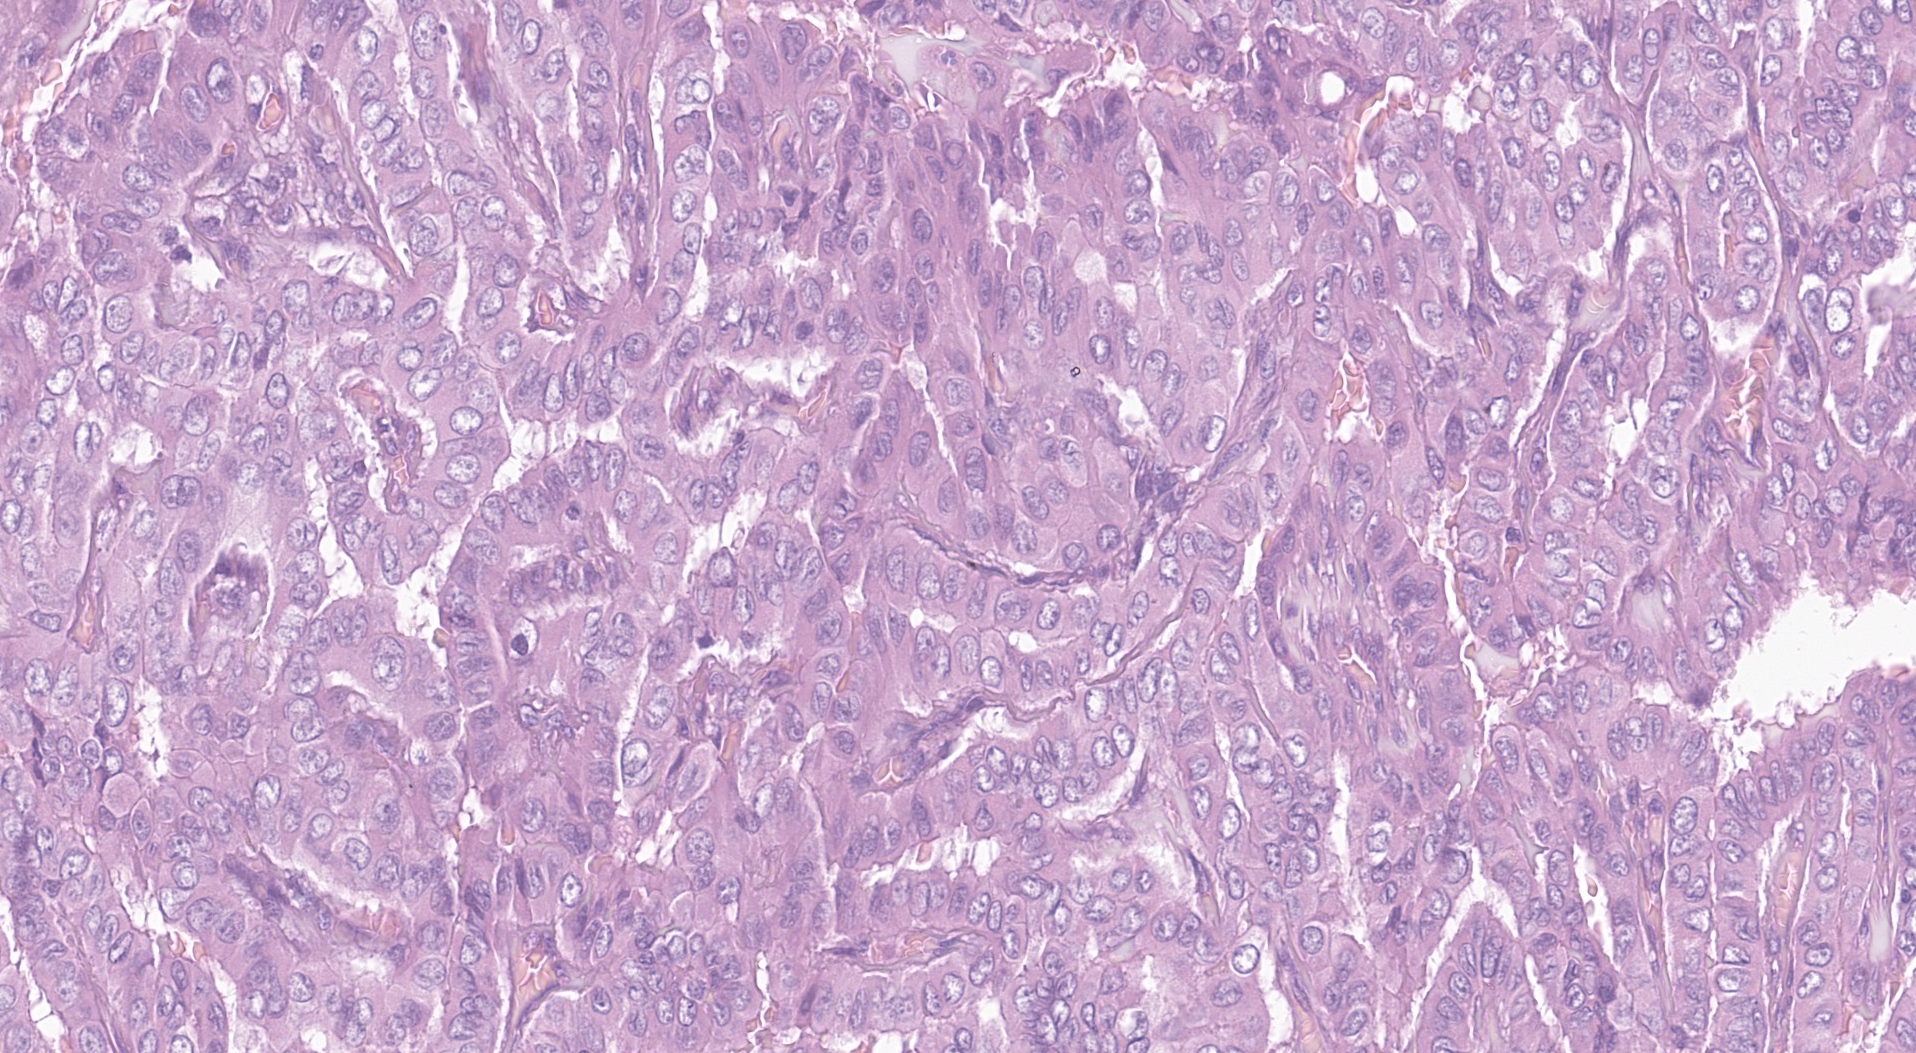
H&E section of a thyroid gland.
Impression: features of papillary thyroid carcinoma (PTC).